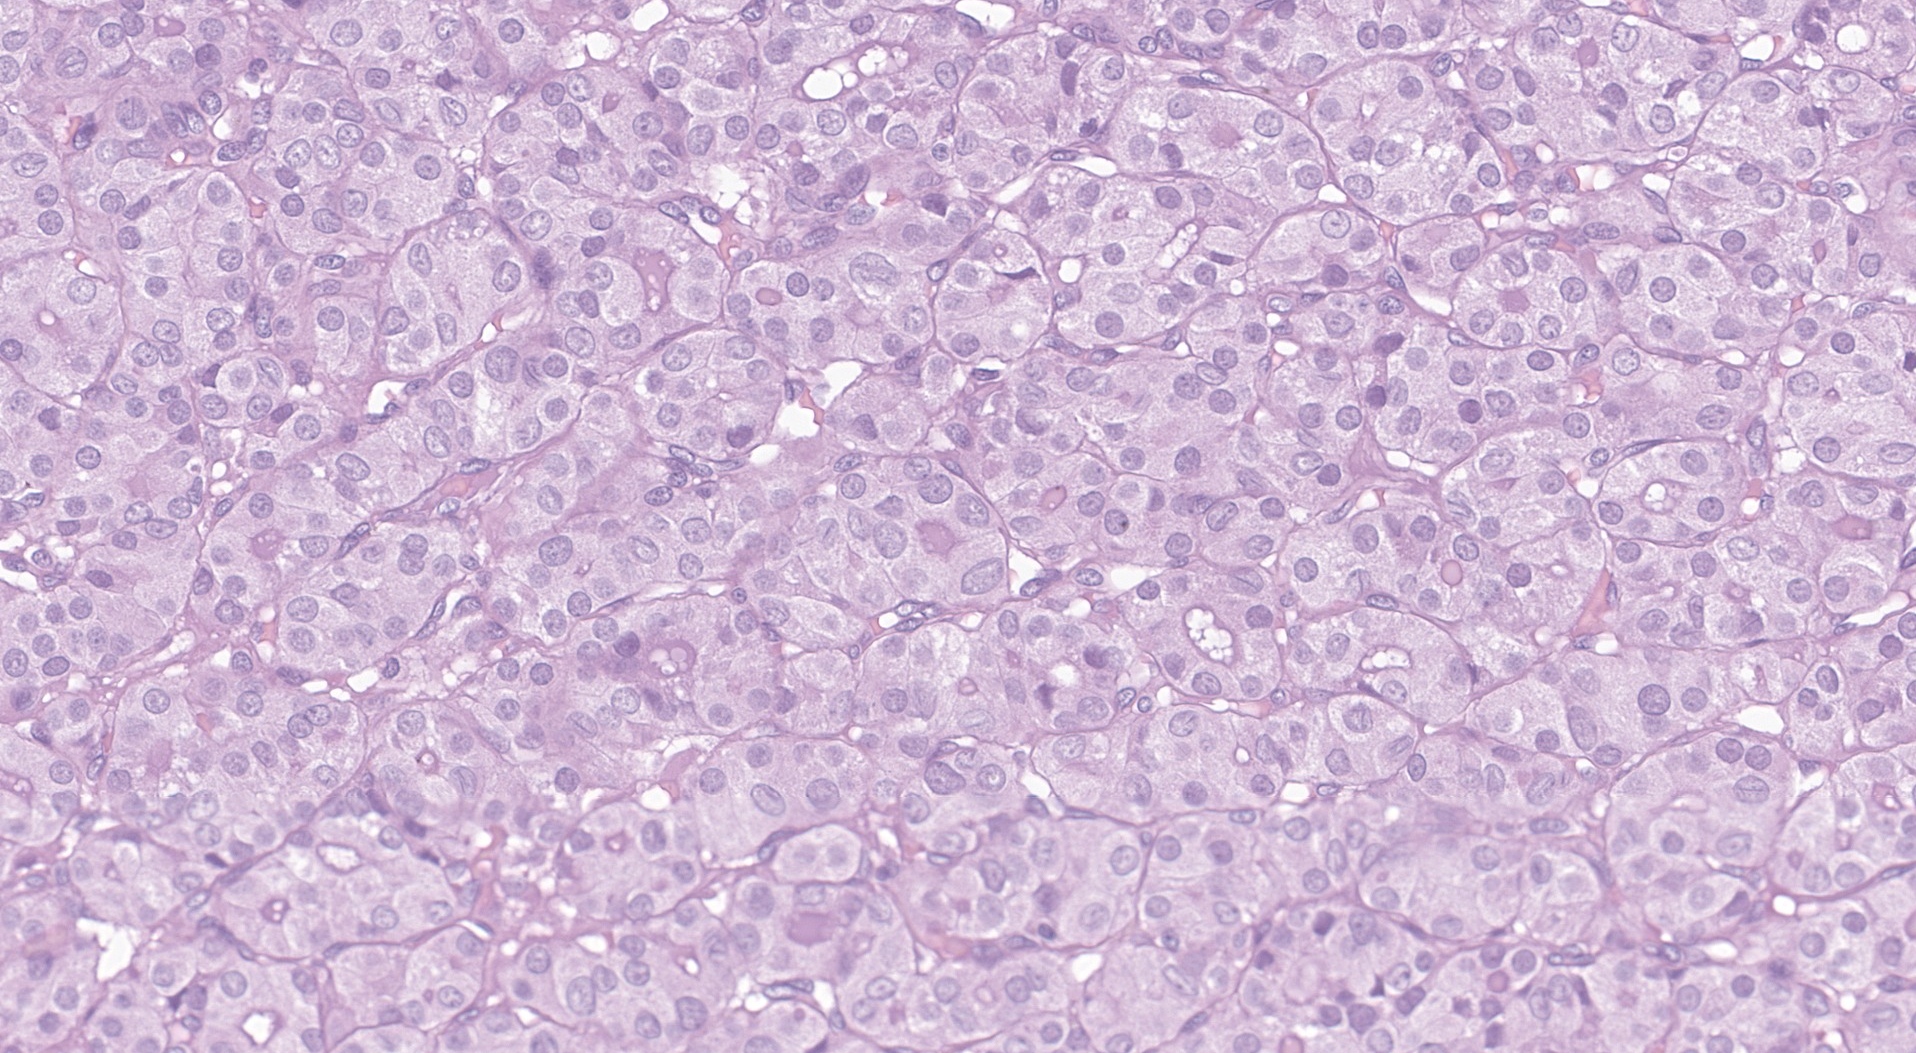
H&E section of a thyroid gland.
Impression: consistent with papillary carcinoma.